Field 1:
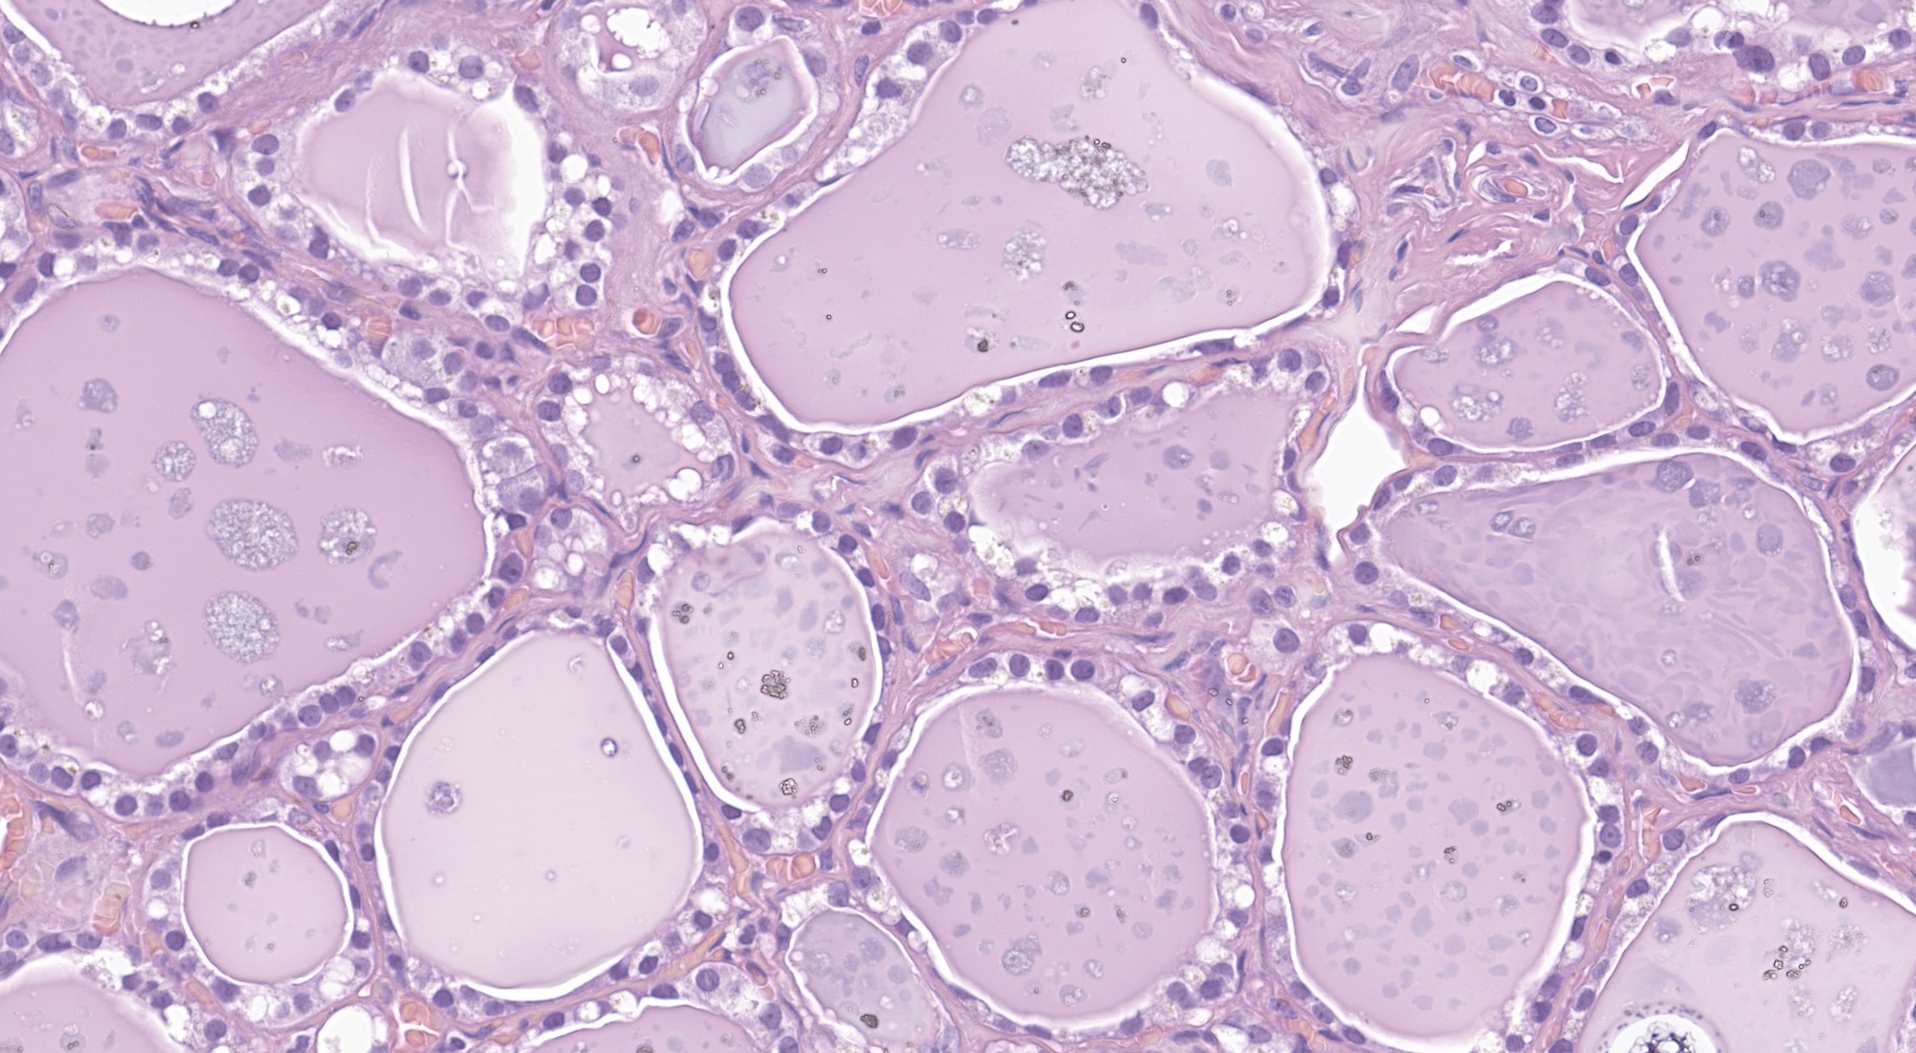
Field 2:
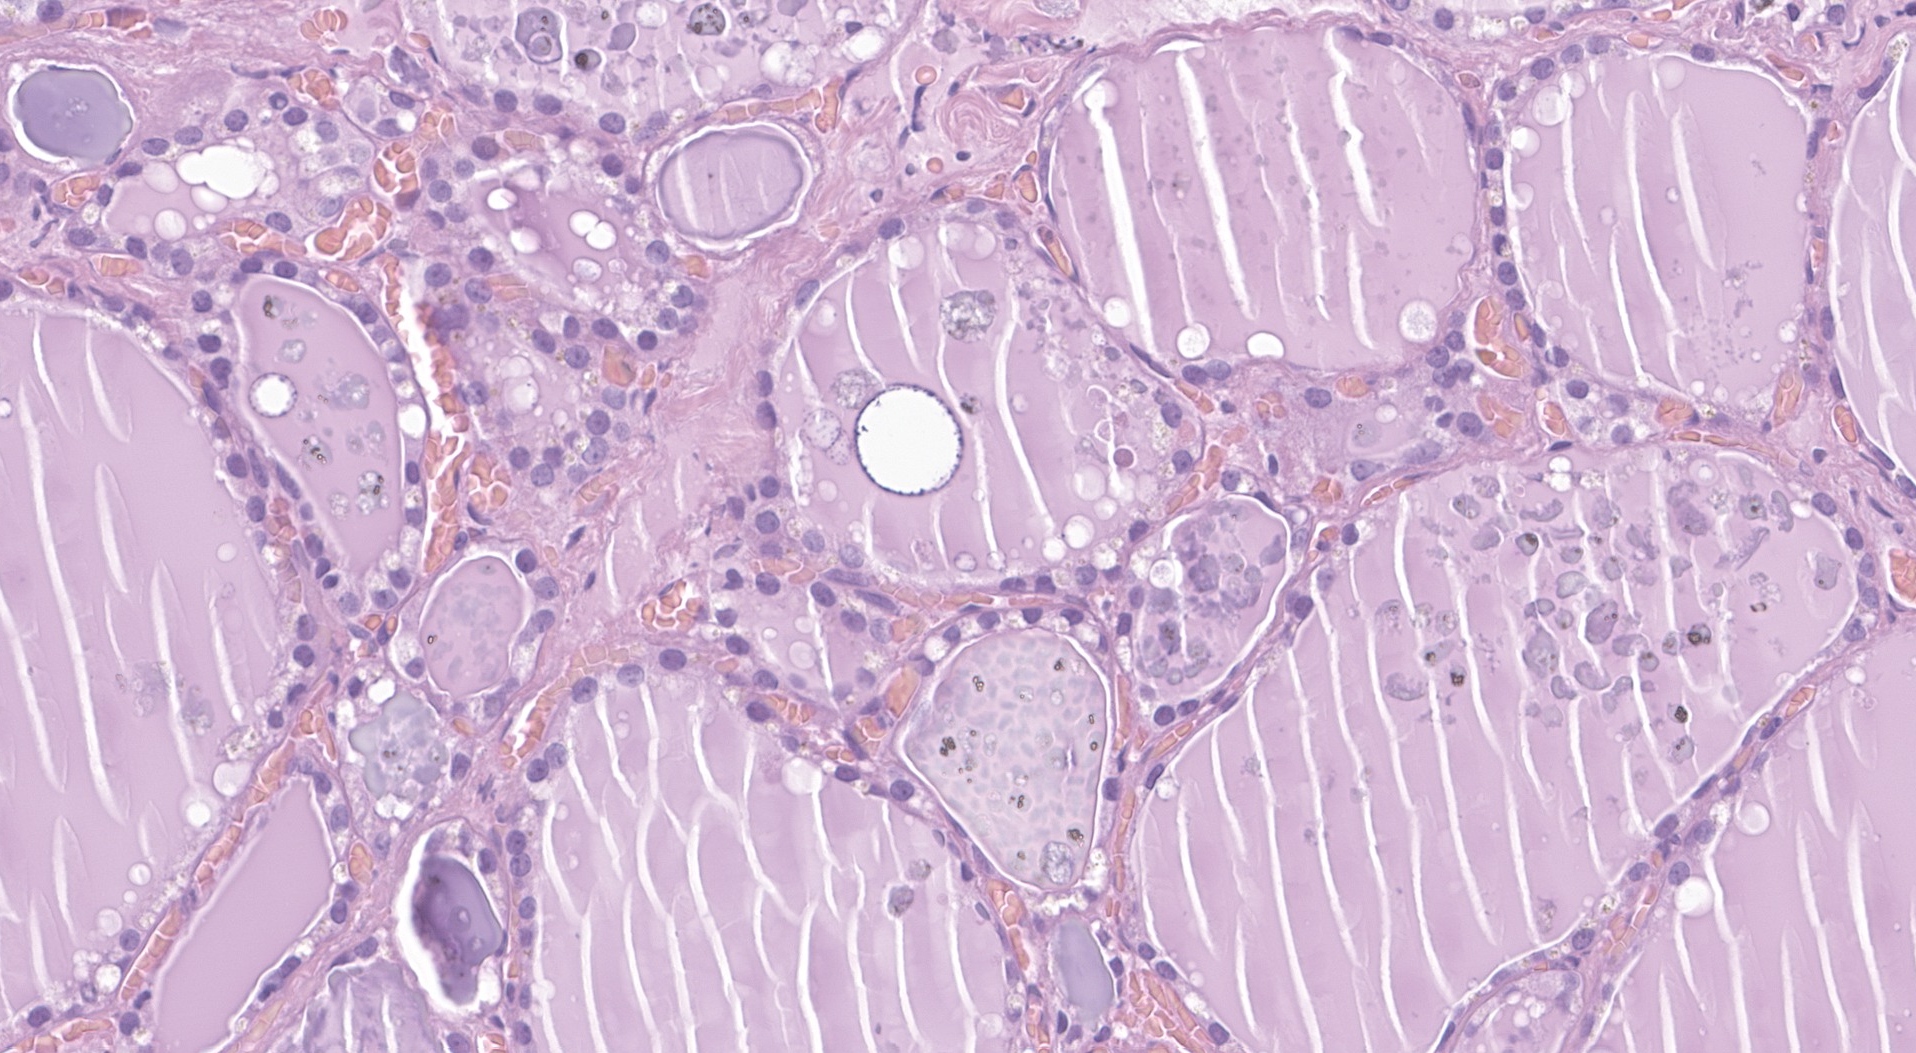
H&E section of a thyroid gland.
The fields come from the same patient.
Findings: no features of papillary thyroid carcinoma.